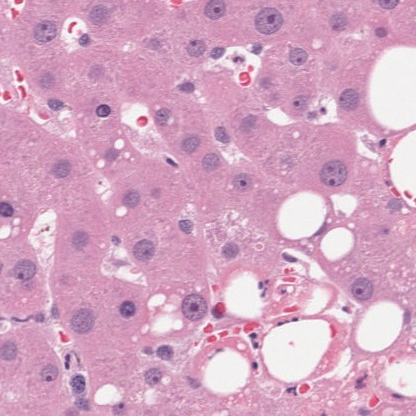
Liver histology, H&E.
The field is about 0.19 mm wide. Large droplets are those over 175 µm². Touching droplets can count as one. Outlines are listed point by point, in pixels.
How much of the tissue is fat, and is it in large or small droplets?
About 11%.
Mostly large droplets by area: 9 large droplets (about 9% of the tissue) and about 25 small droplets.
The 6 largest droplets:
236,349 227,348 220,351 204,368 202,379 206,387 212,392 219,395 230,395 242,386 247,373 247,364 242,354
326,319 311,318 288,323 271,331 262,343 262,355 267,366 276,375 283,378 299,379 305,376 320,362 330,346 332,328
323,198 314,193 302,192 285,200 279,209 280,232 285,236 308,236 313,234 323,224 325,219 326,207
397,305 387,302 376,306 367,315 362,323 358,337 358,347 362,352 377,354 388,349 393,343 402,319 401,309
414,47 400,46 385,51 377,60 373,71 370,86 370,100 377,118 391,129 401,130 415,124
415,129 399,141 392,153 390,164 392,181 398,194 403,199 415,204